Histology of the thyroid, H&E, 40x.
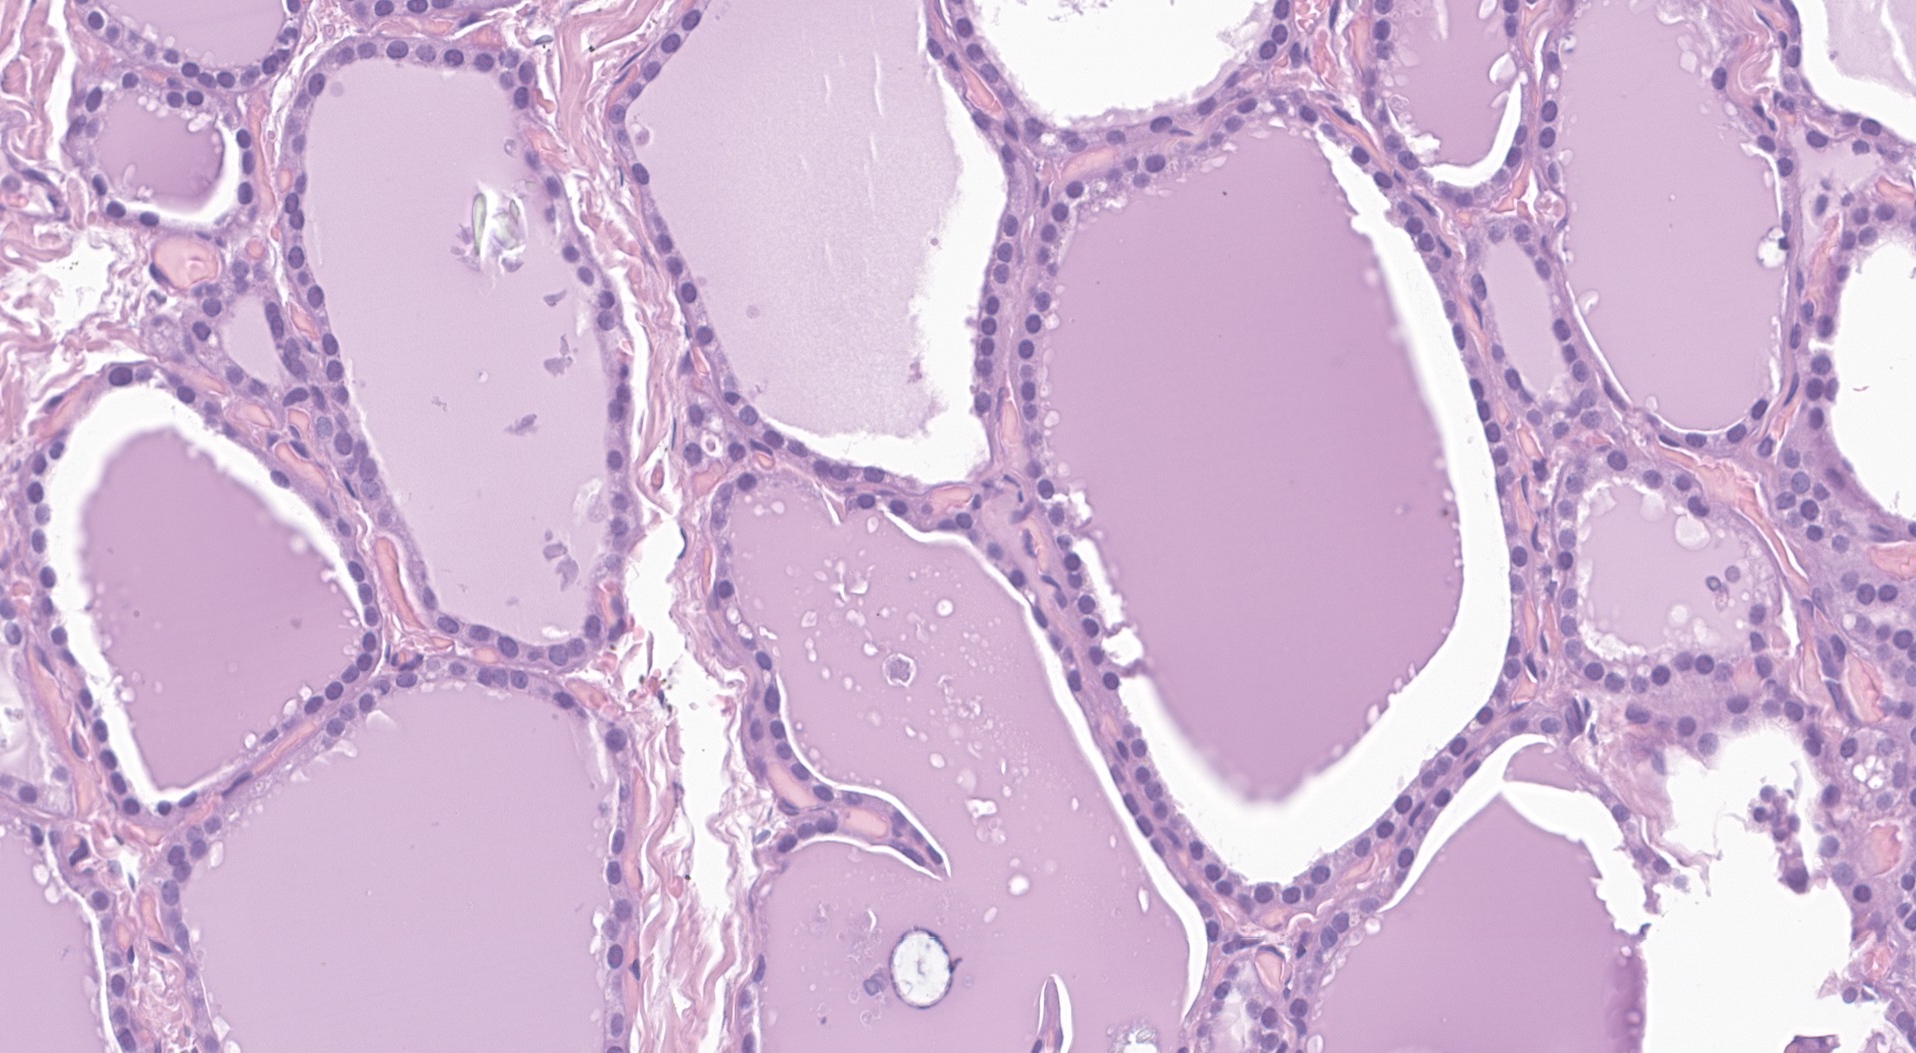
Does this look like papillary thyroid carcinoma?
No. There are no features of papillary thyroid carcinoma.